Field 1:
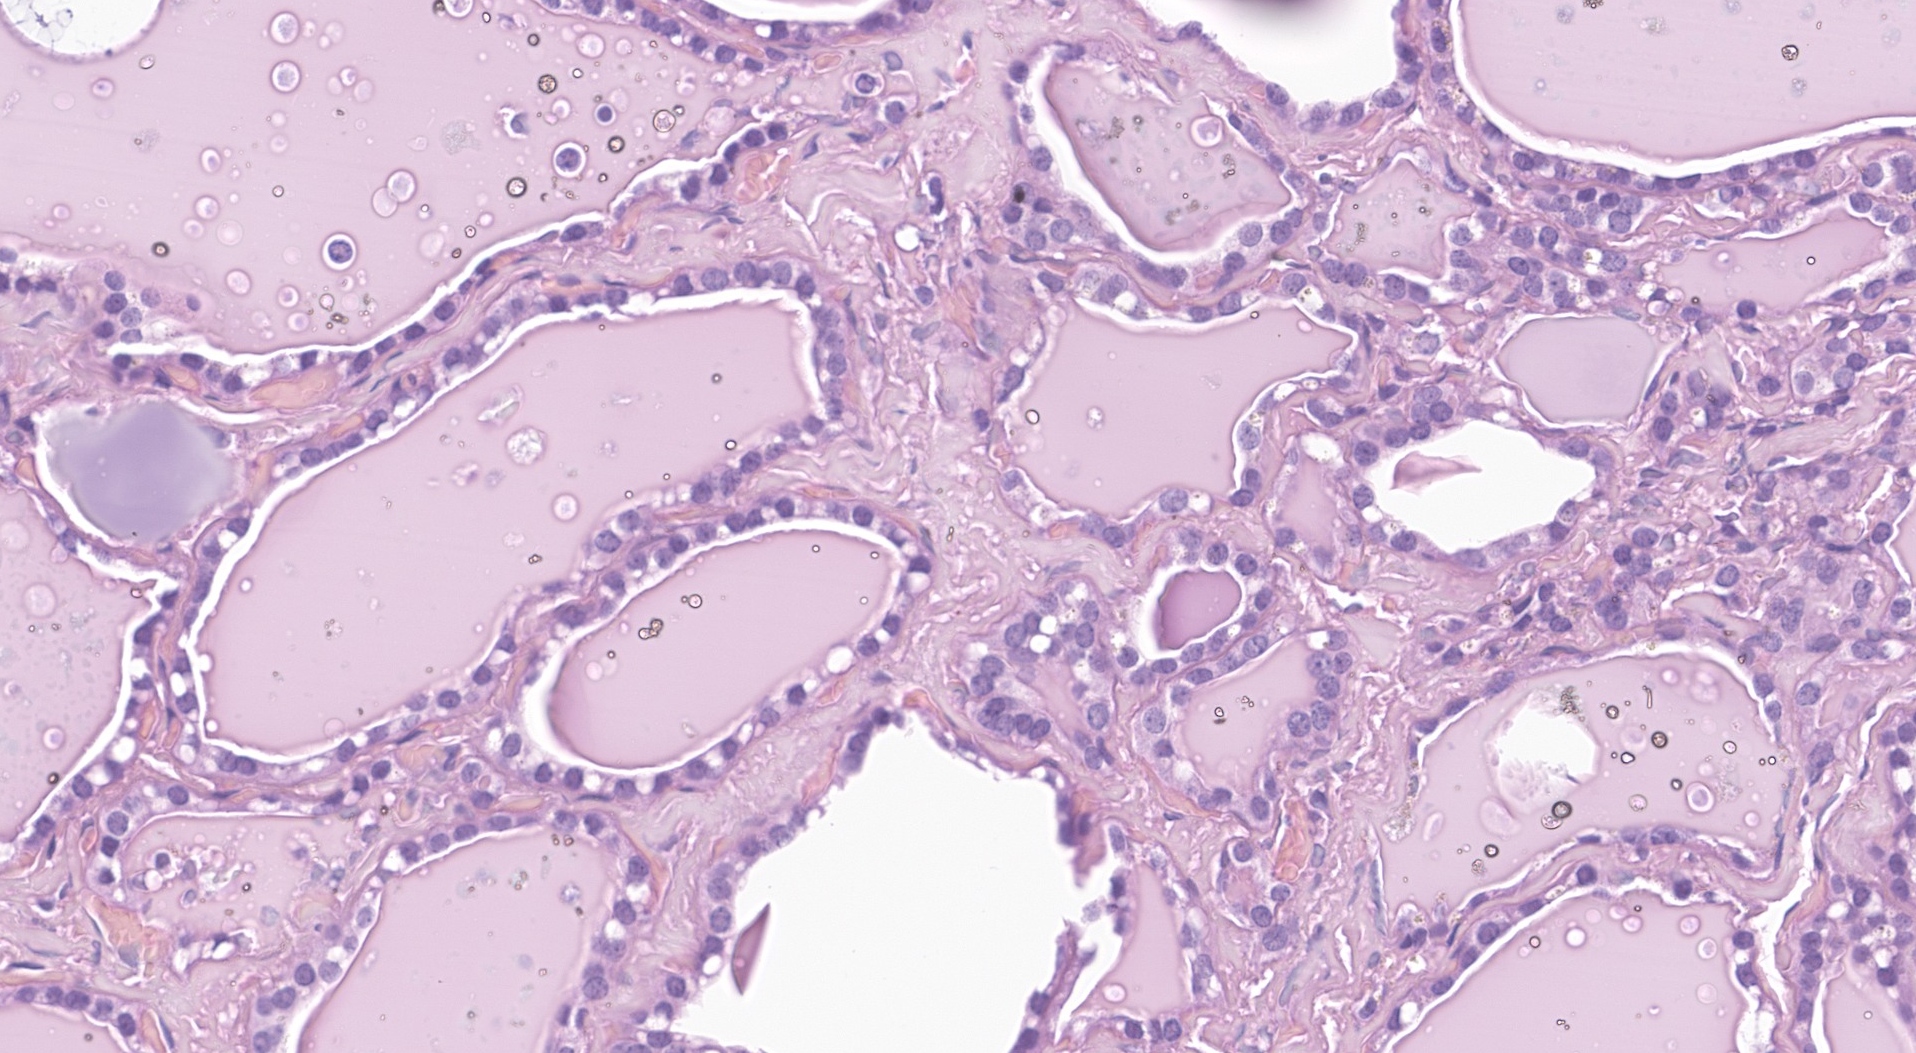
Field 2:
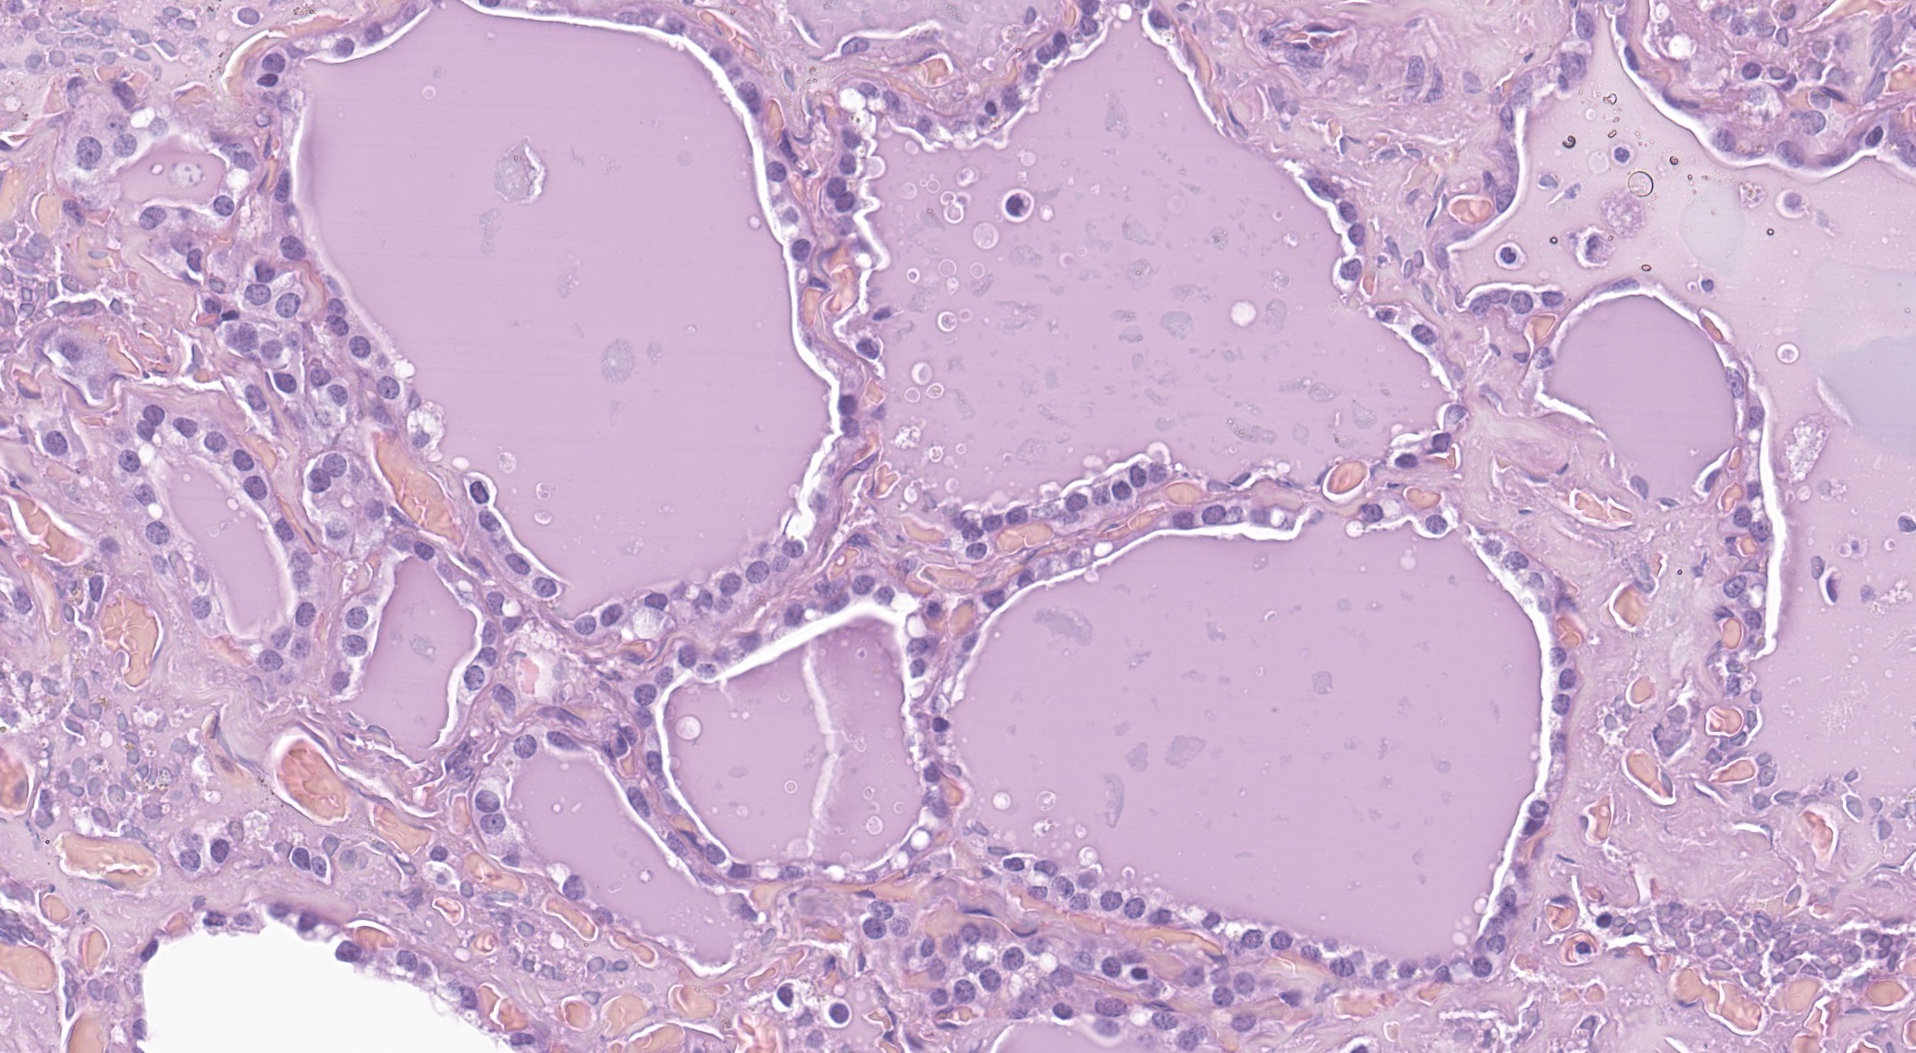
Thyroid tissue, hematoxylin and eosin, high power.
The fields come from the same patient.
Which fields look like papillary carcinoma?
None of them.